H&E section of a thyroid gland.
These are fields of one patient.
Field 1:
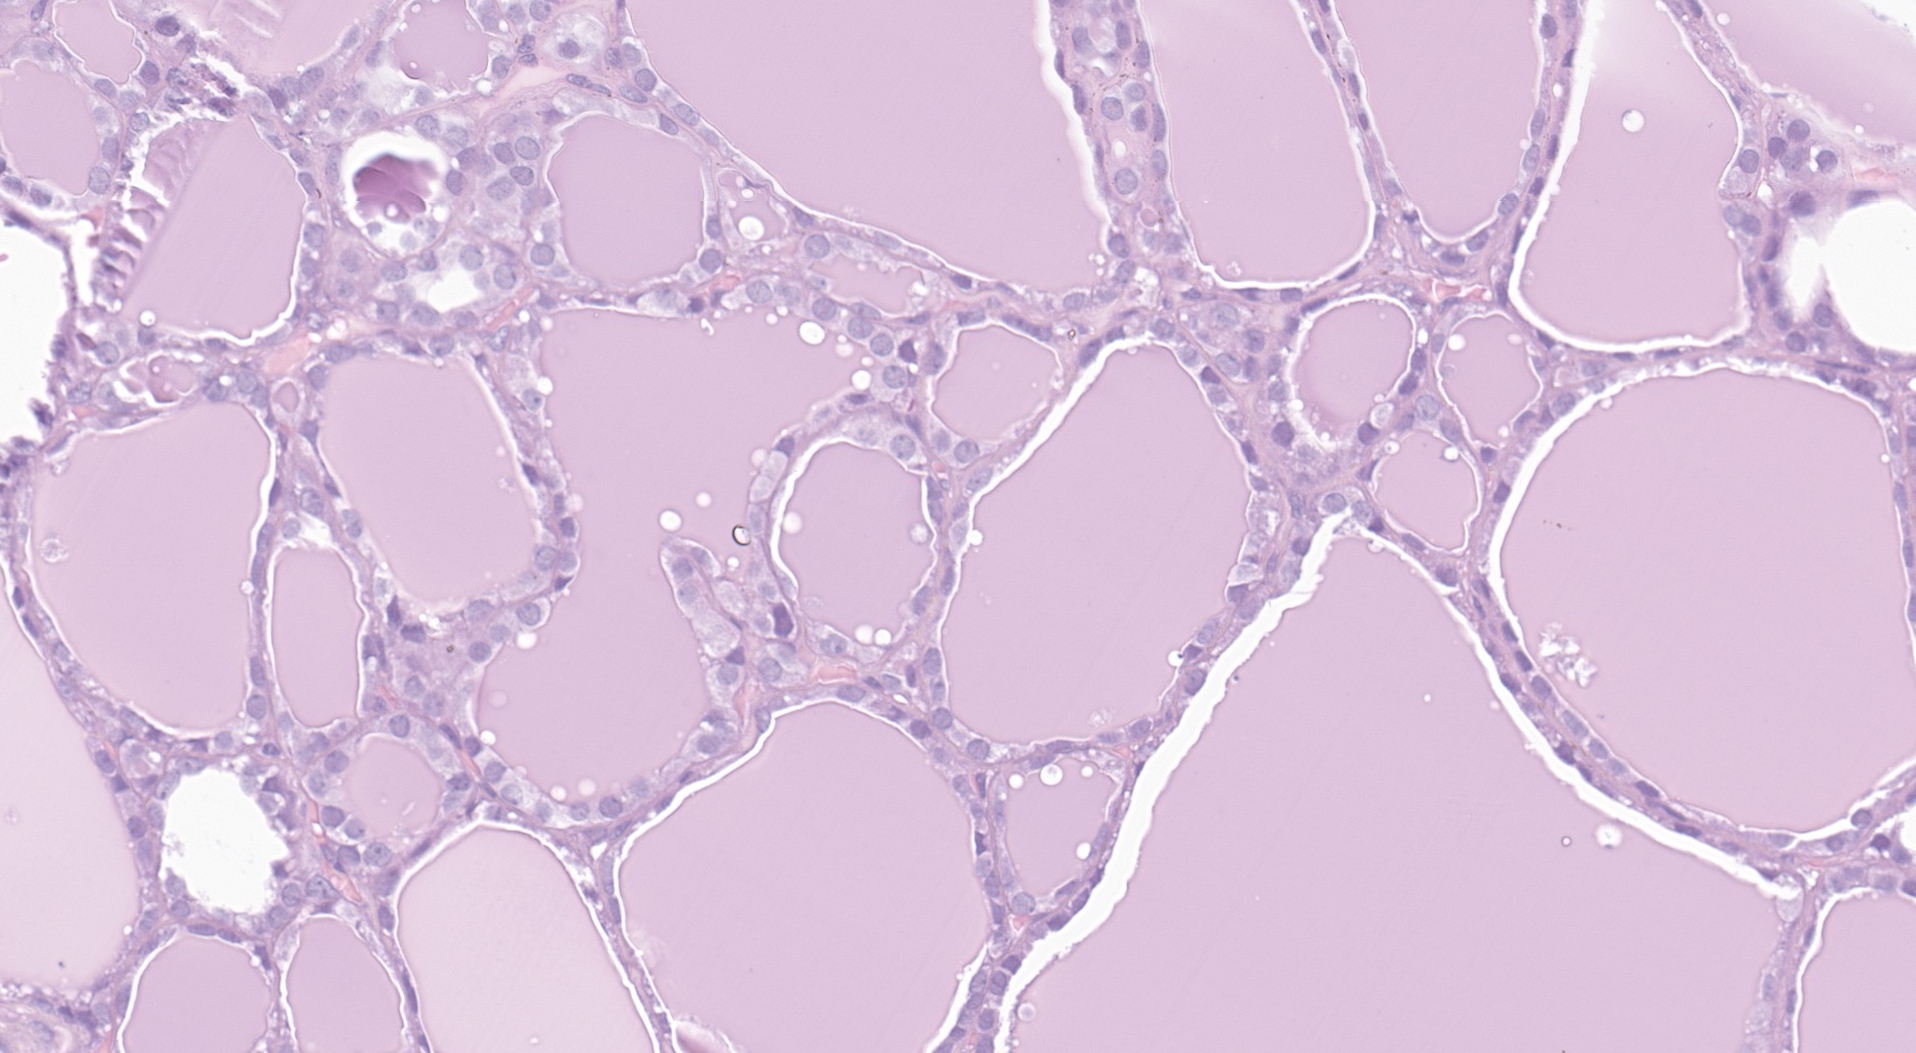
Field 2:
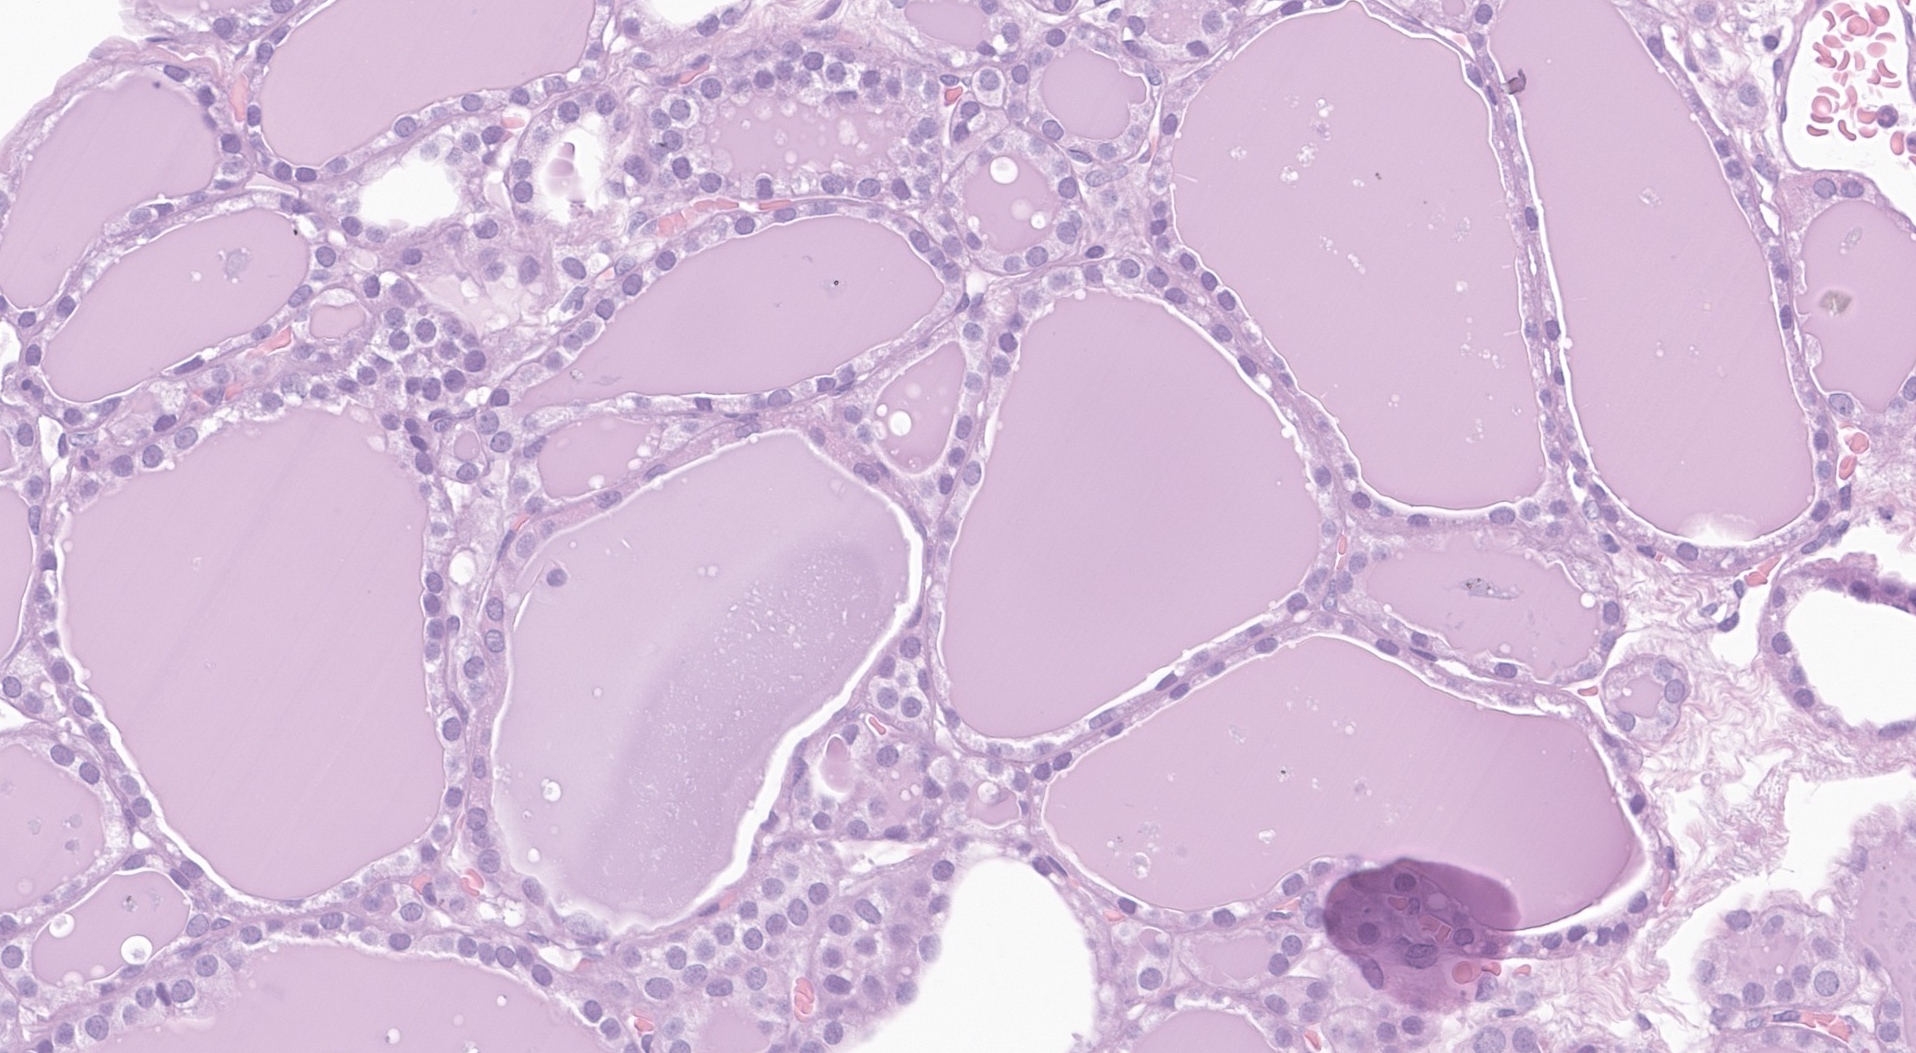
Microscopy: no features of papillary thyroid carcinoma.